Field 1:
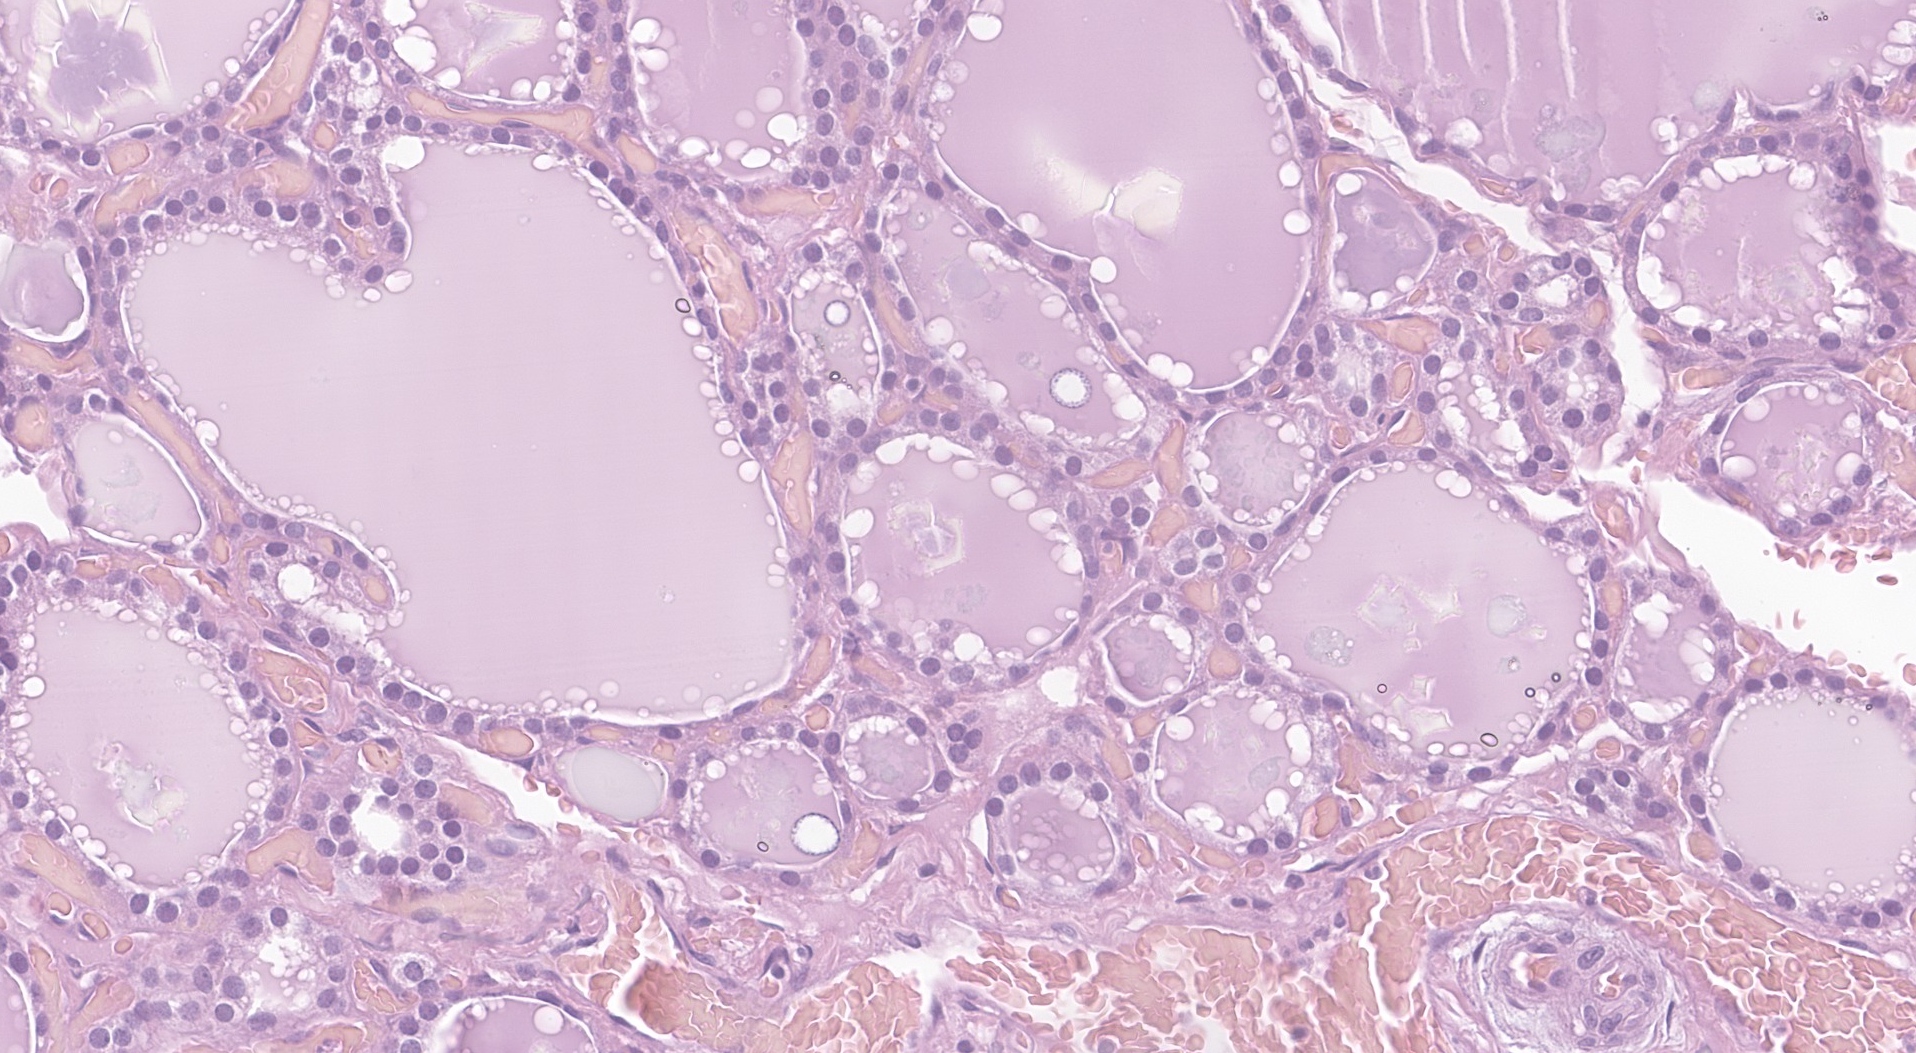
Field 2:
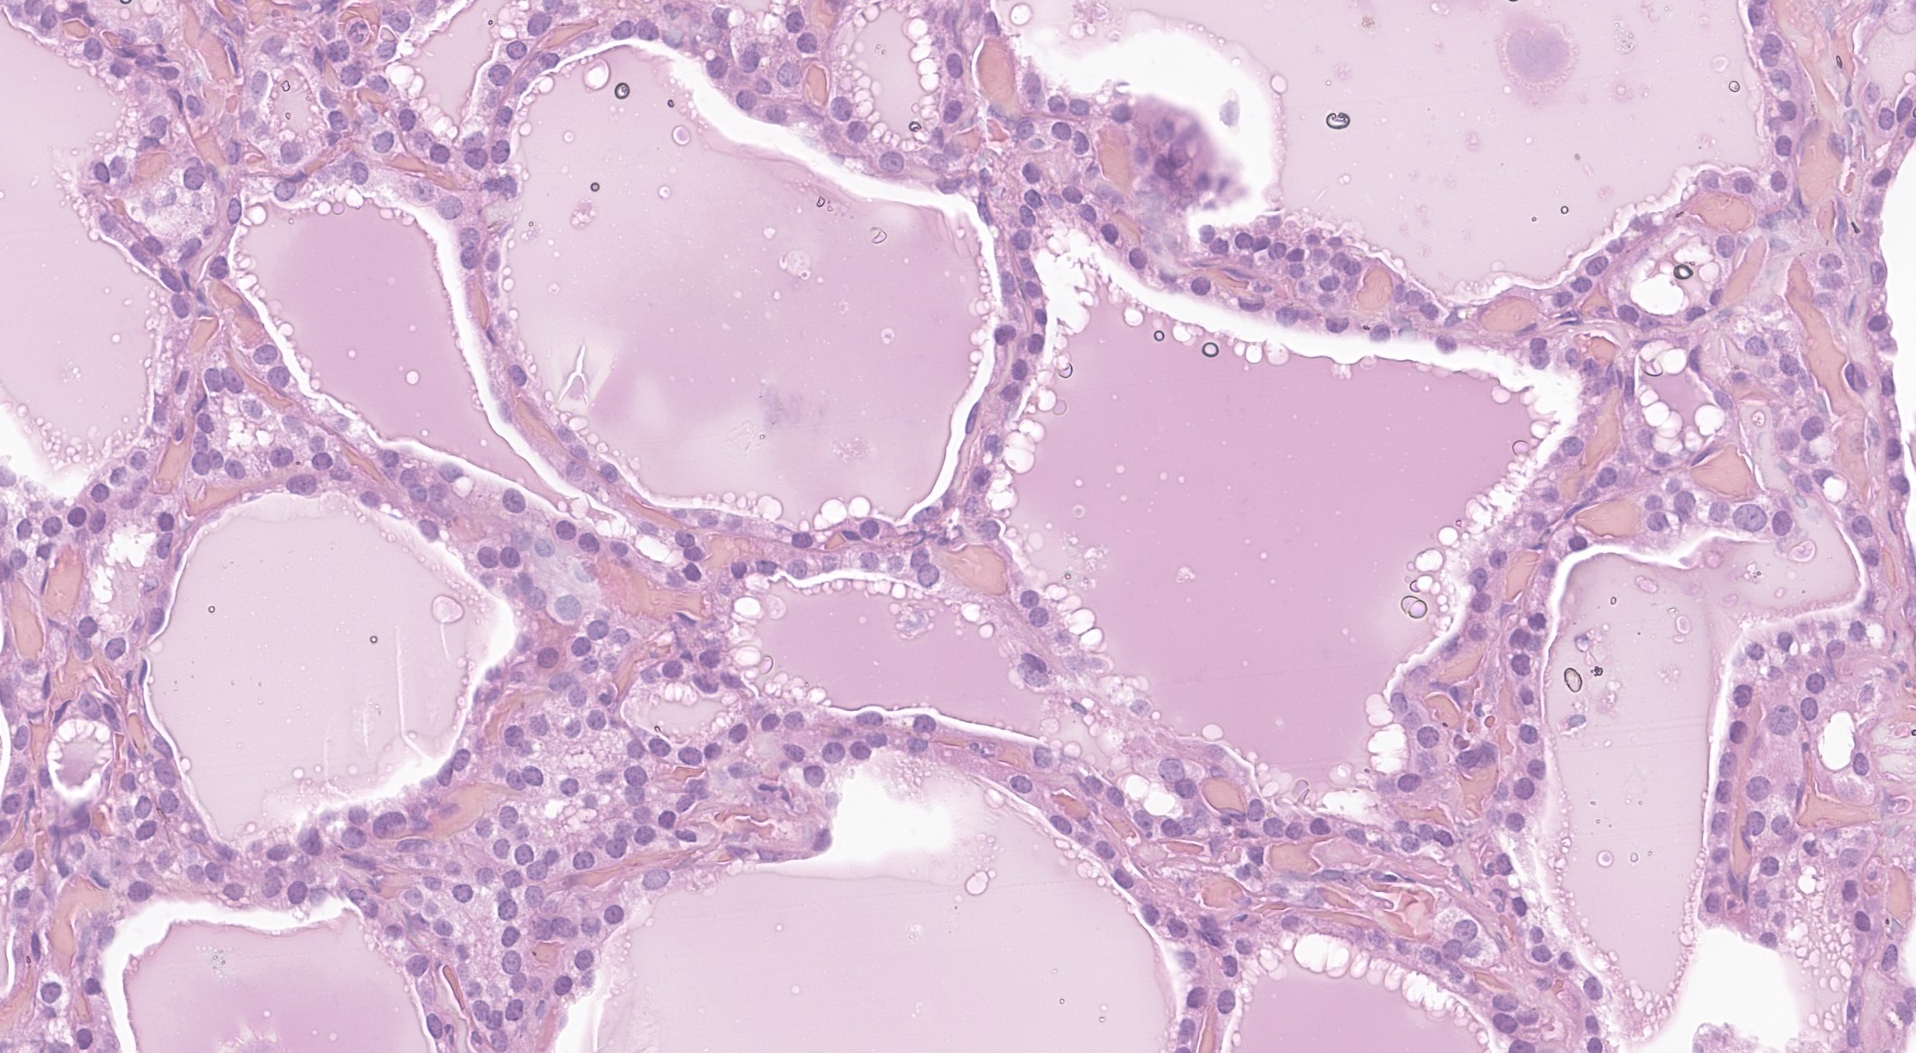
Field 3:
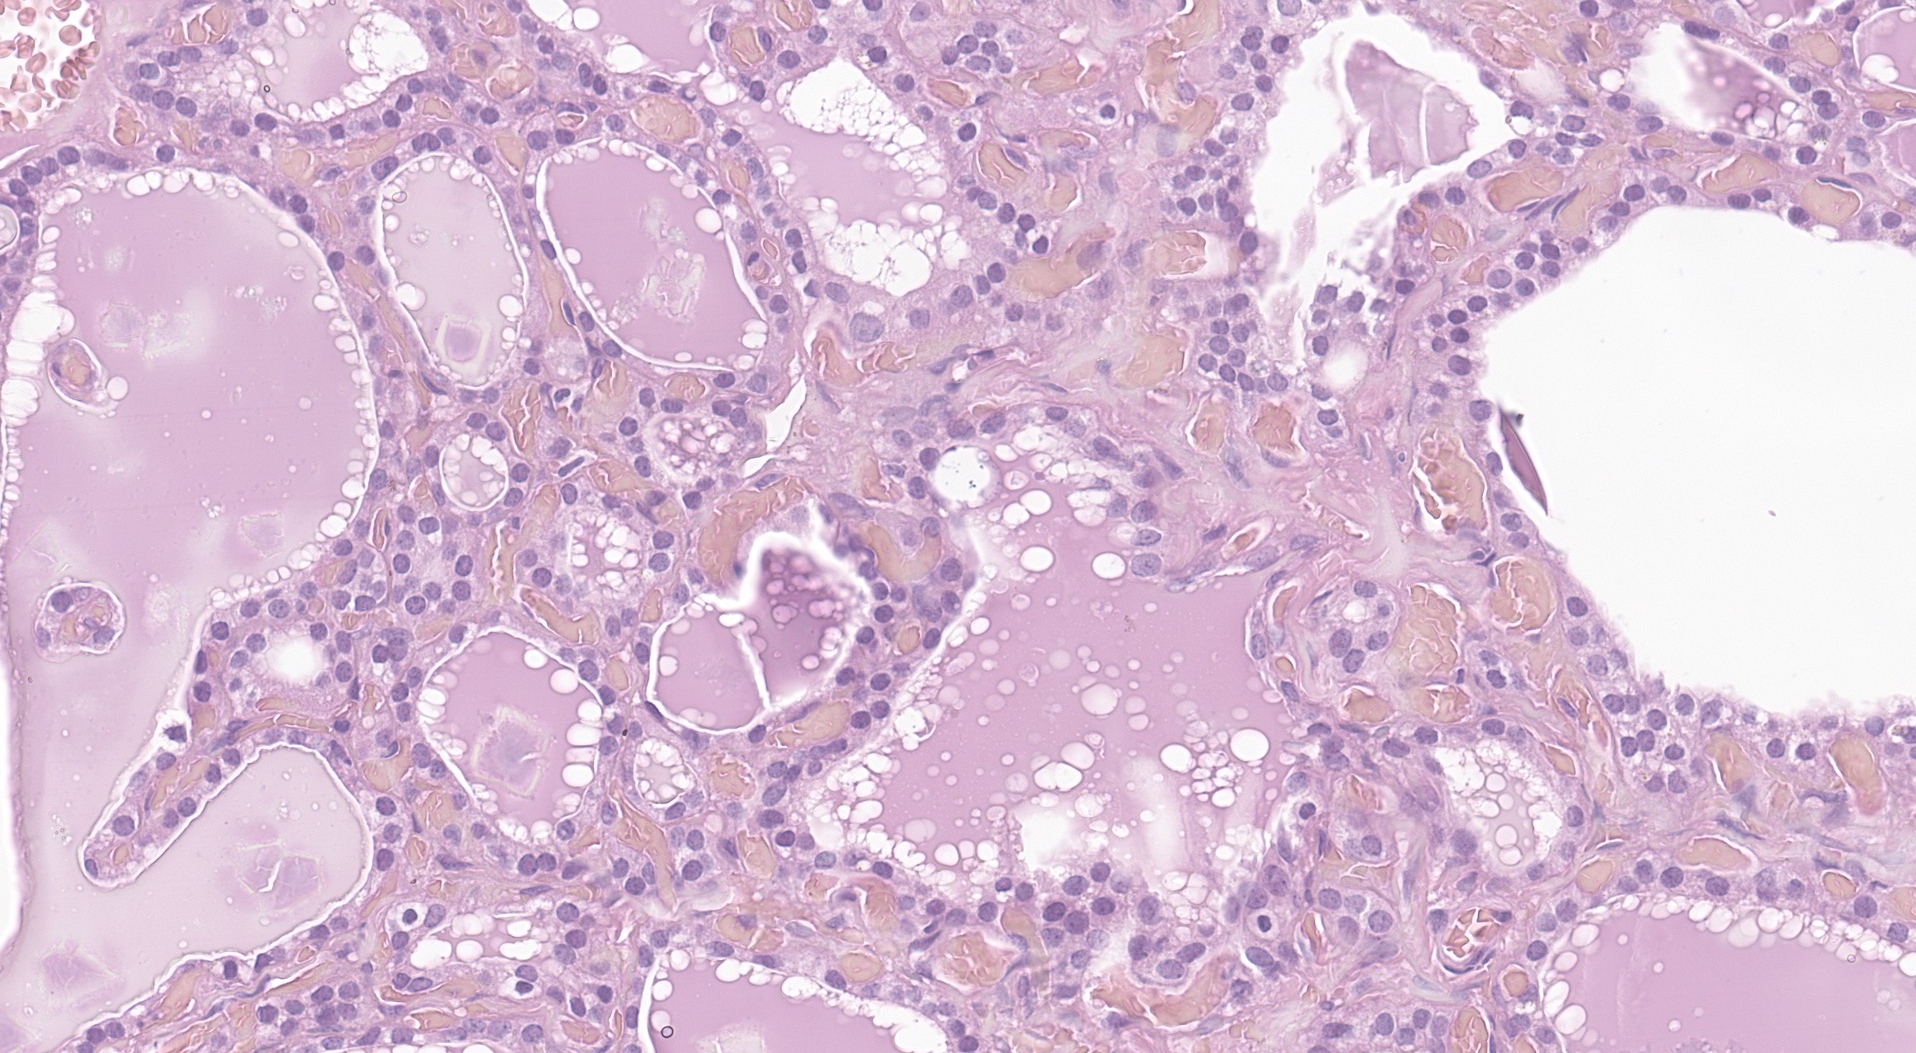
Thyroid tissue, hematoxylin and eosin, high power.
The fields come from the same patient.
Field 1: no features of papillary thyroid carcinoma.
Field 2: no features of papillary thyroid carcinoma.
Field 3: no features of papillary thyroid carcinoma.